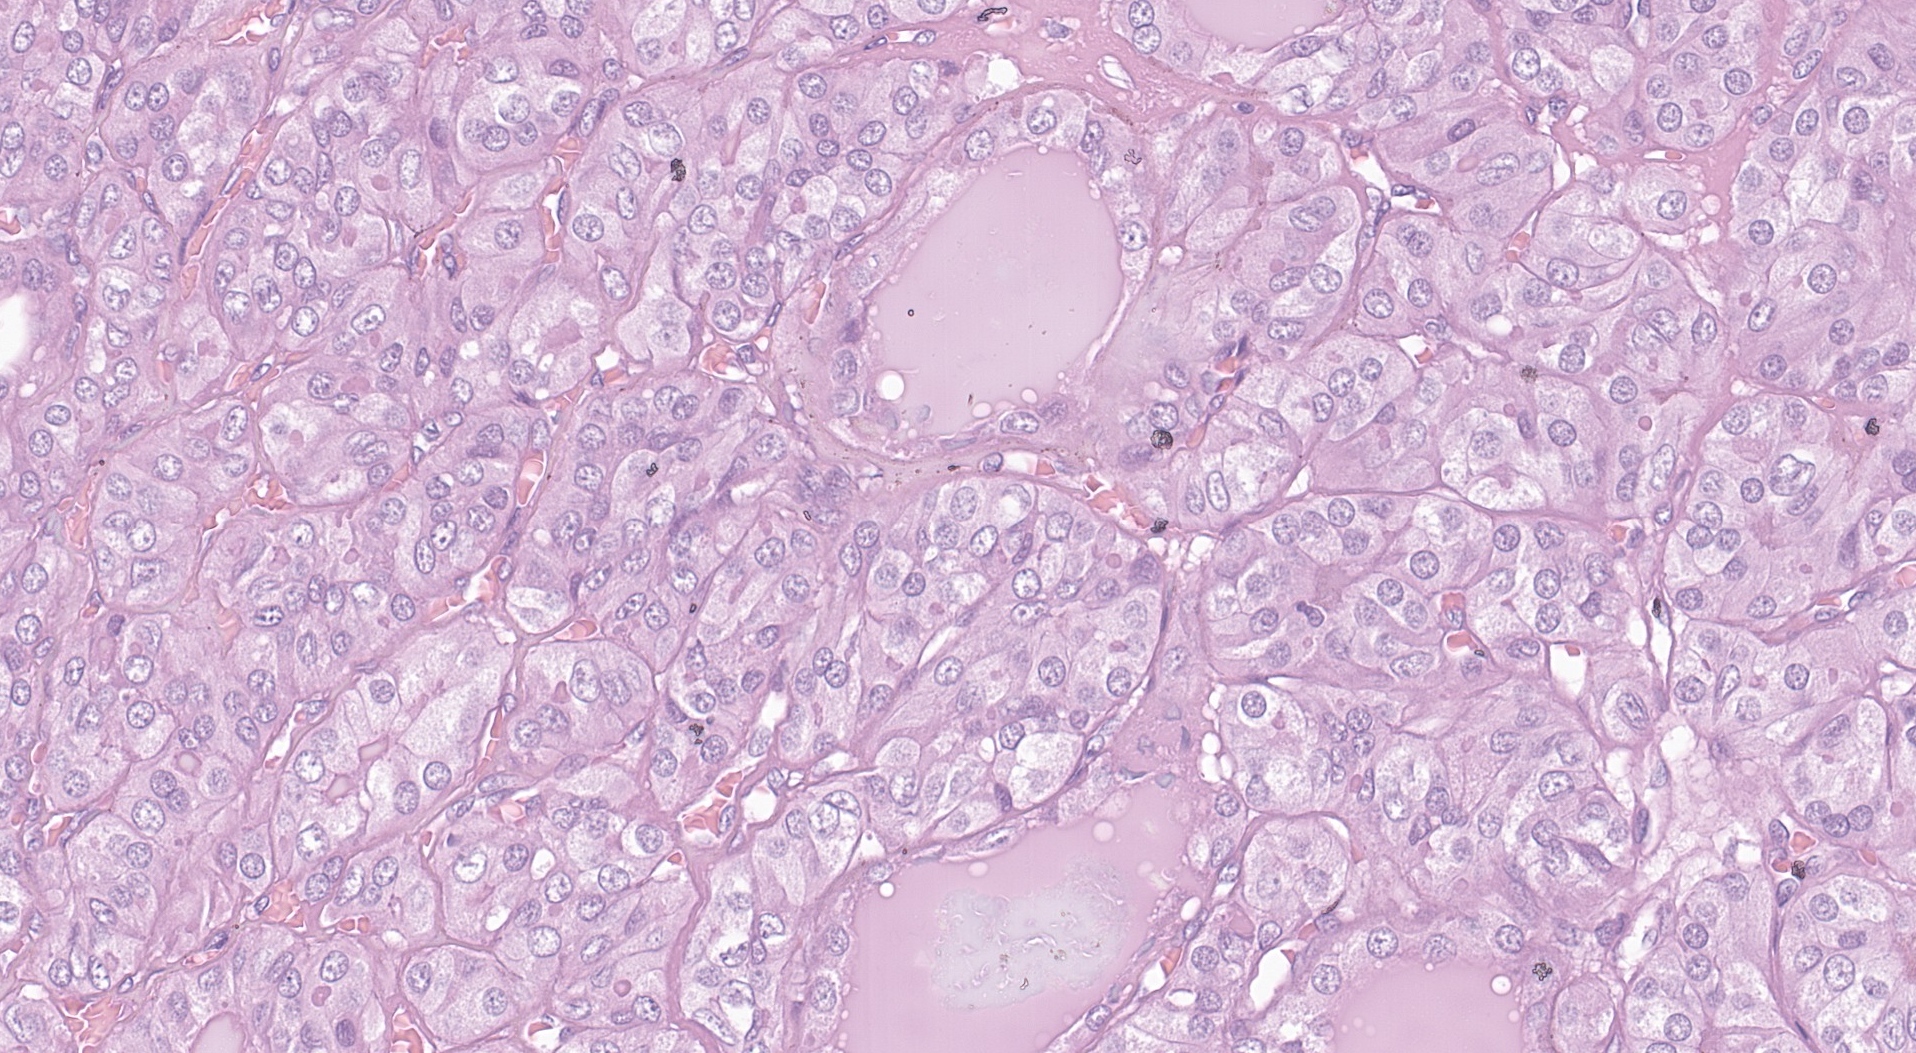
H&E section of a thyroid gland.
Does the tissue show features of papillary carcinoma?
Yes. The tissue shows features of papillary thyroid carcinoma.